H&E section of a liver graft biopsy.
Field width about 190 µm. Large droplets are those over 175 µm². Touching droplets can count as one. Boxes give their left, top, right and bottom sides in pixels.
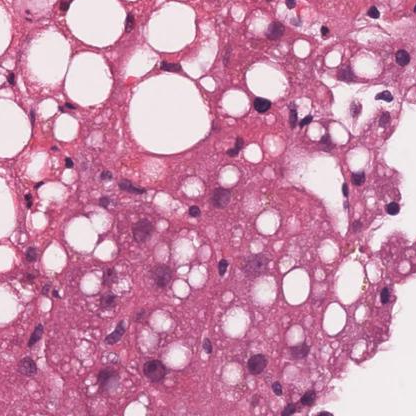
Fat droplets take up about 23% of the tissue in this field, a mix of large and small droplets: 10 large fat droplets (about 12% of the tissue) and about 110 small fat droplets.